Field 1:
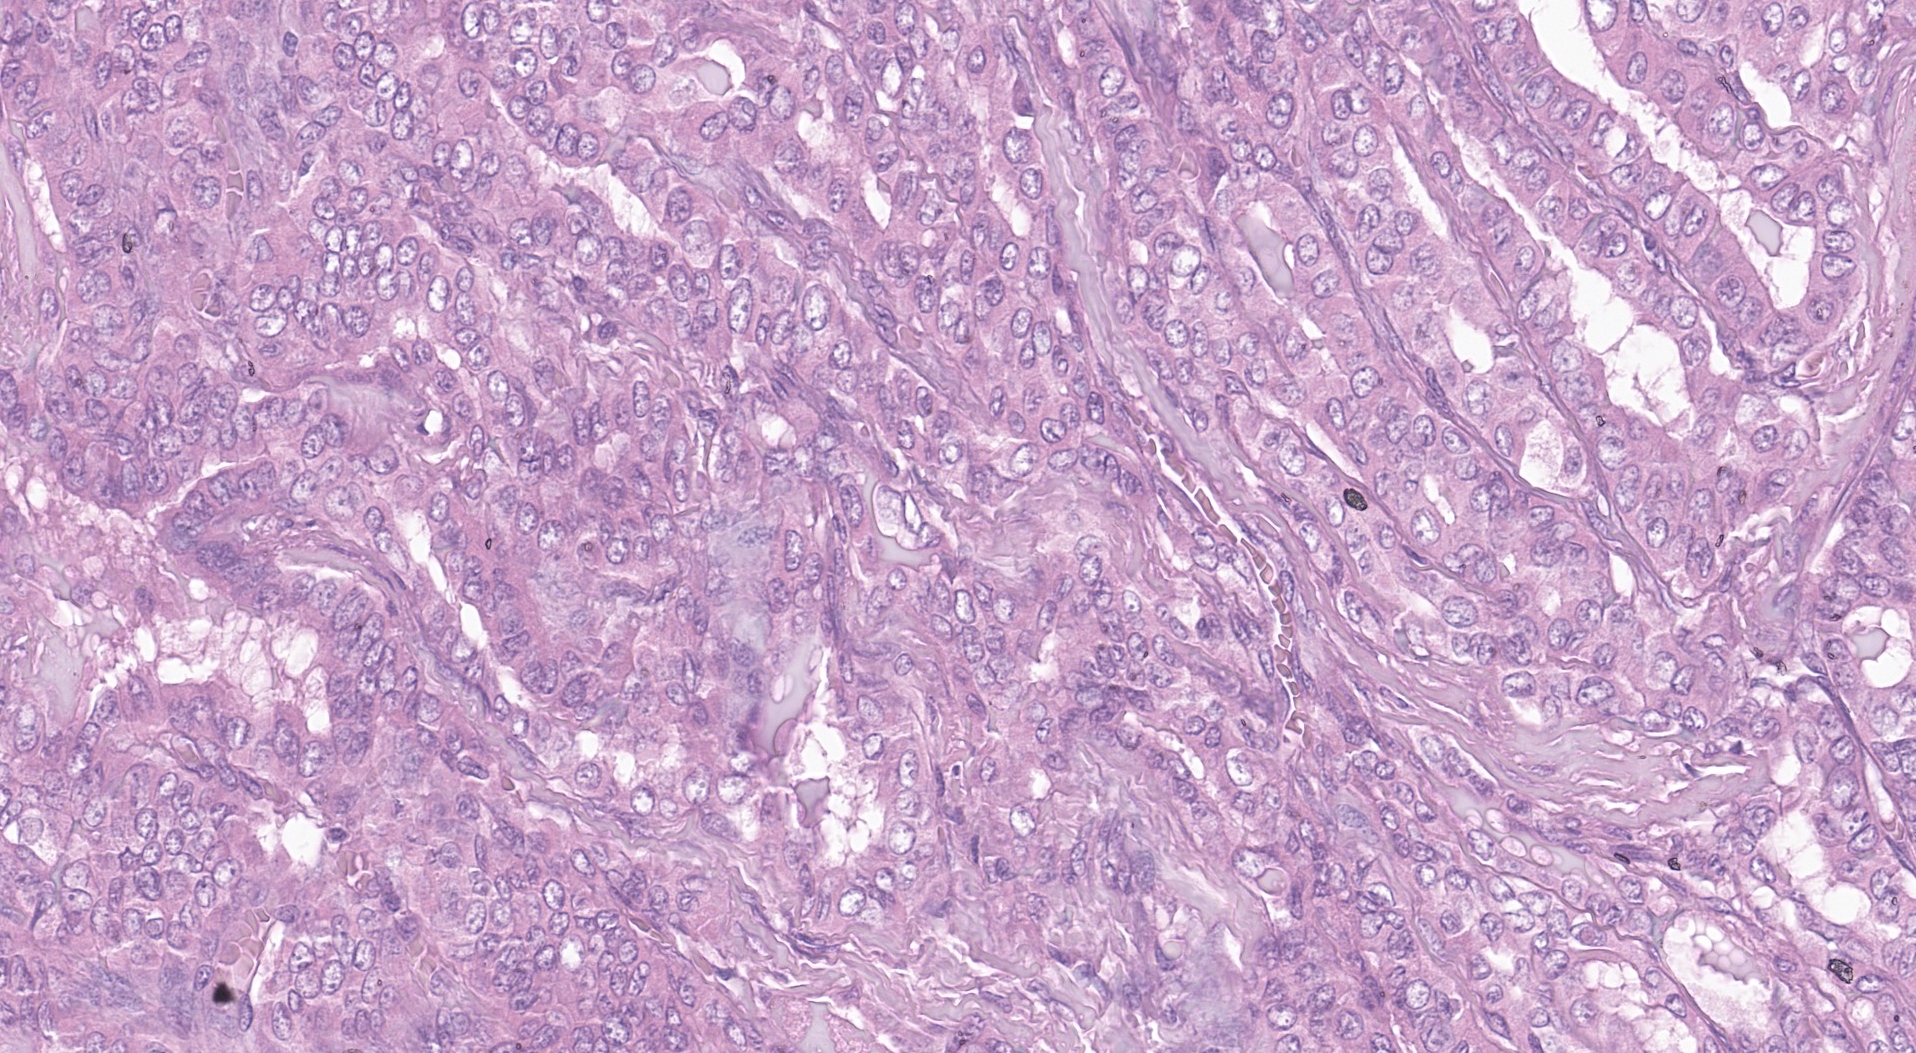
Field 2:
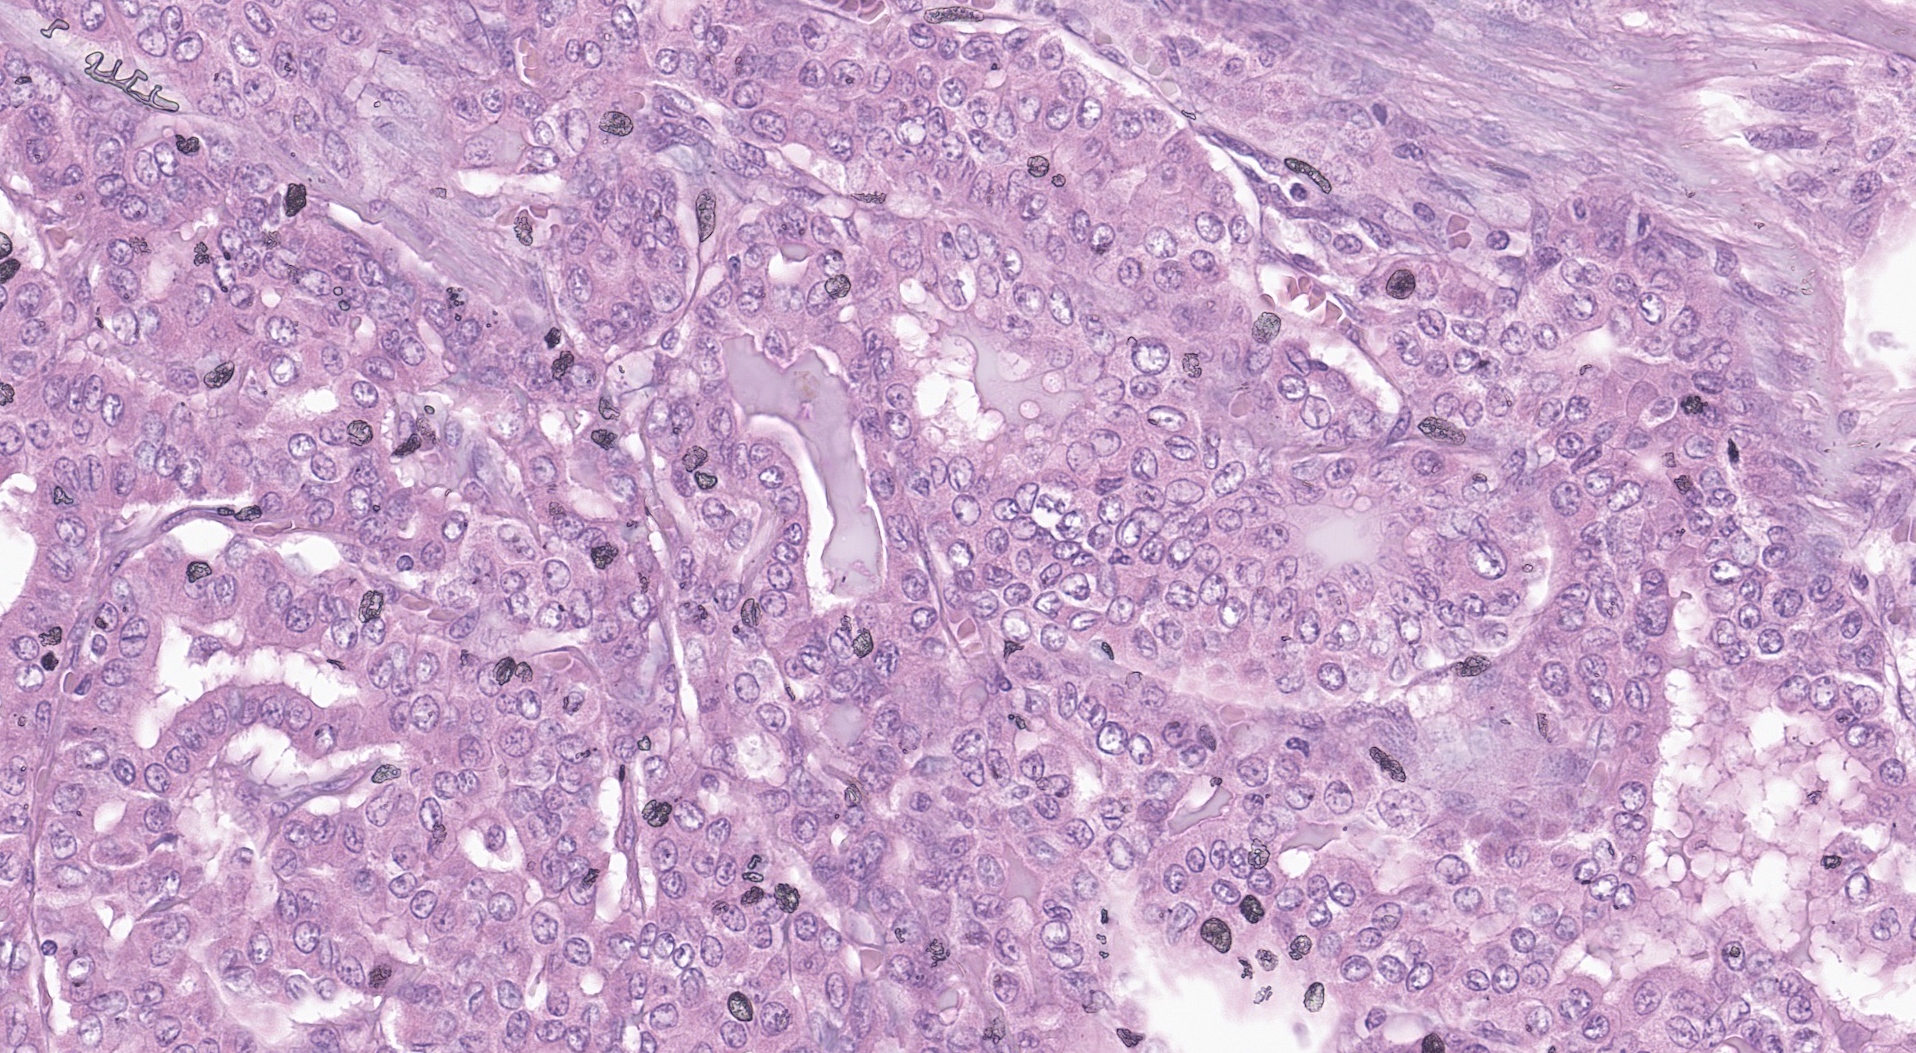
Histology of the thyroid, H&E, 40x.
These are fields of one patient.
Field 1: features of papillary thyroid carcinoma.
Field 2: features of papillary thyroid carcinoma.